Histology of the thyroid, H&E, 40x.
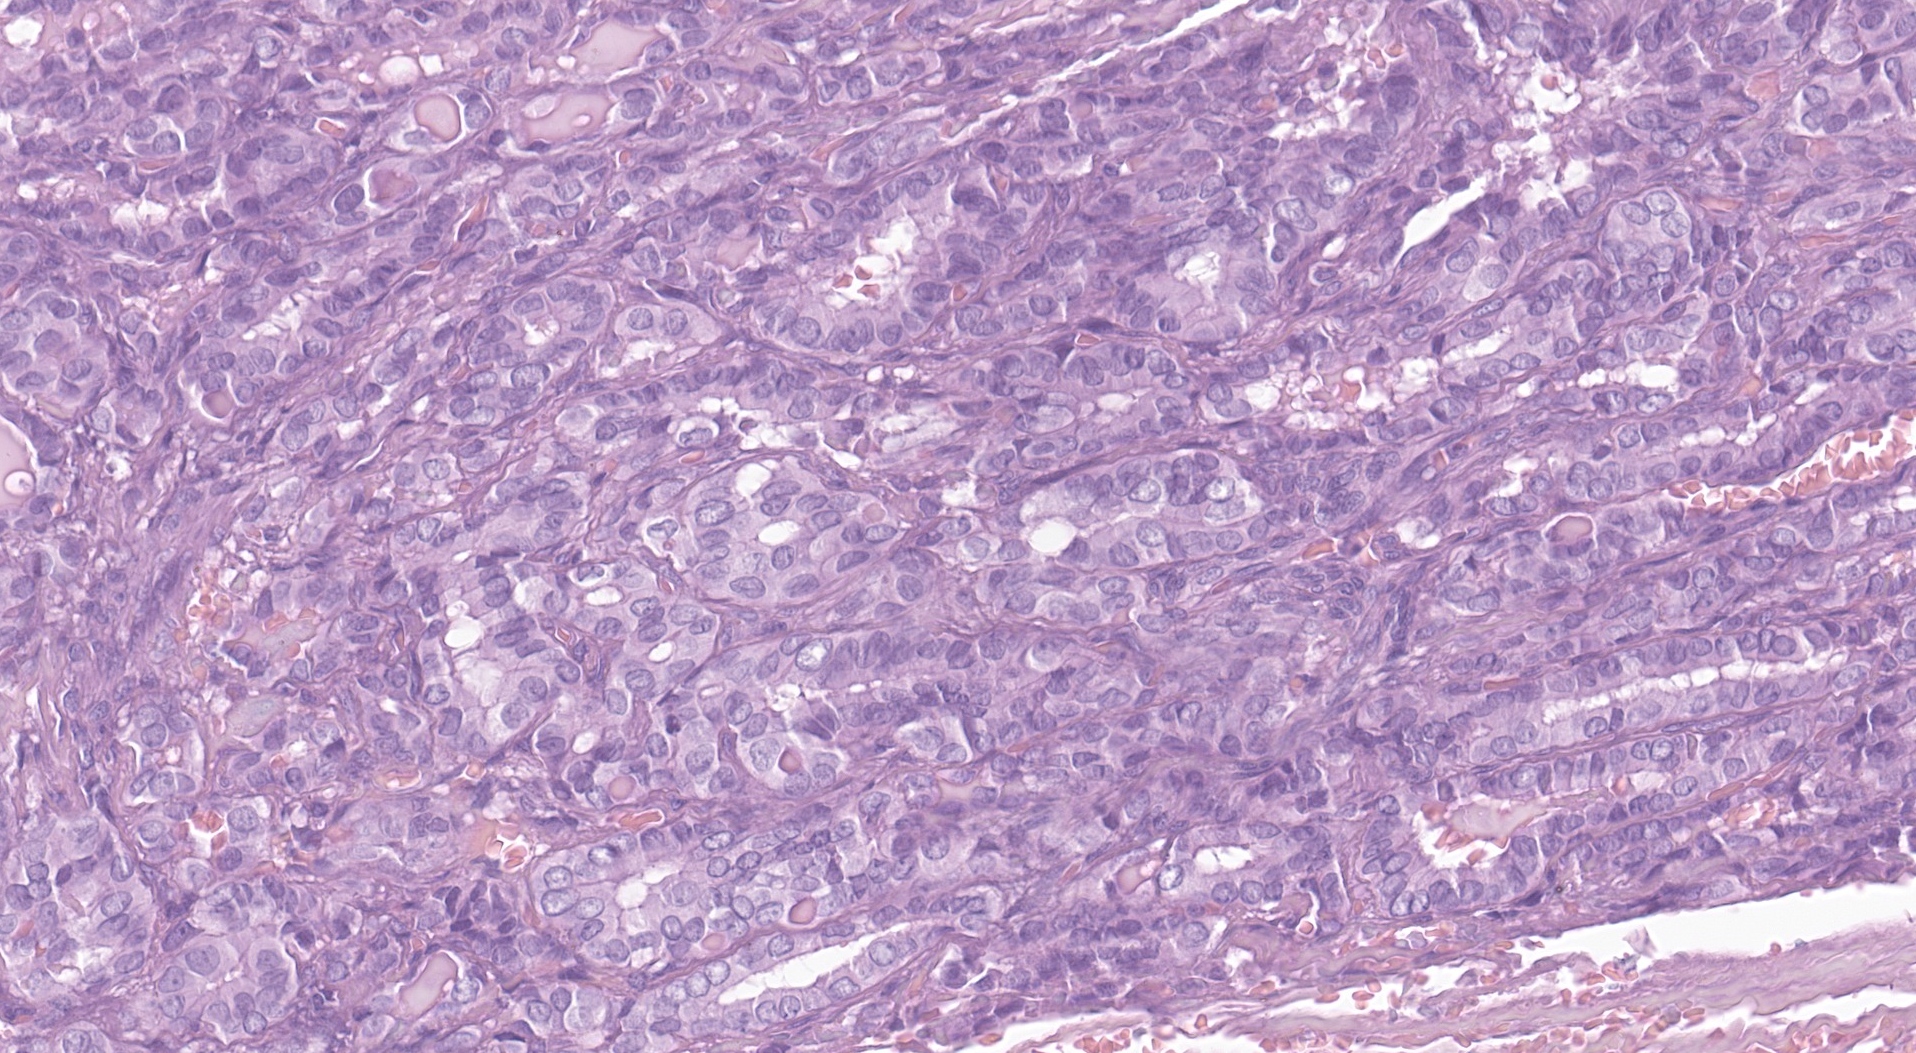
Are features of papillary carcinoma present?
Yes. The appearance is that of papillary thyroid carcinoma.